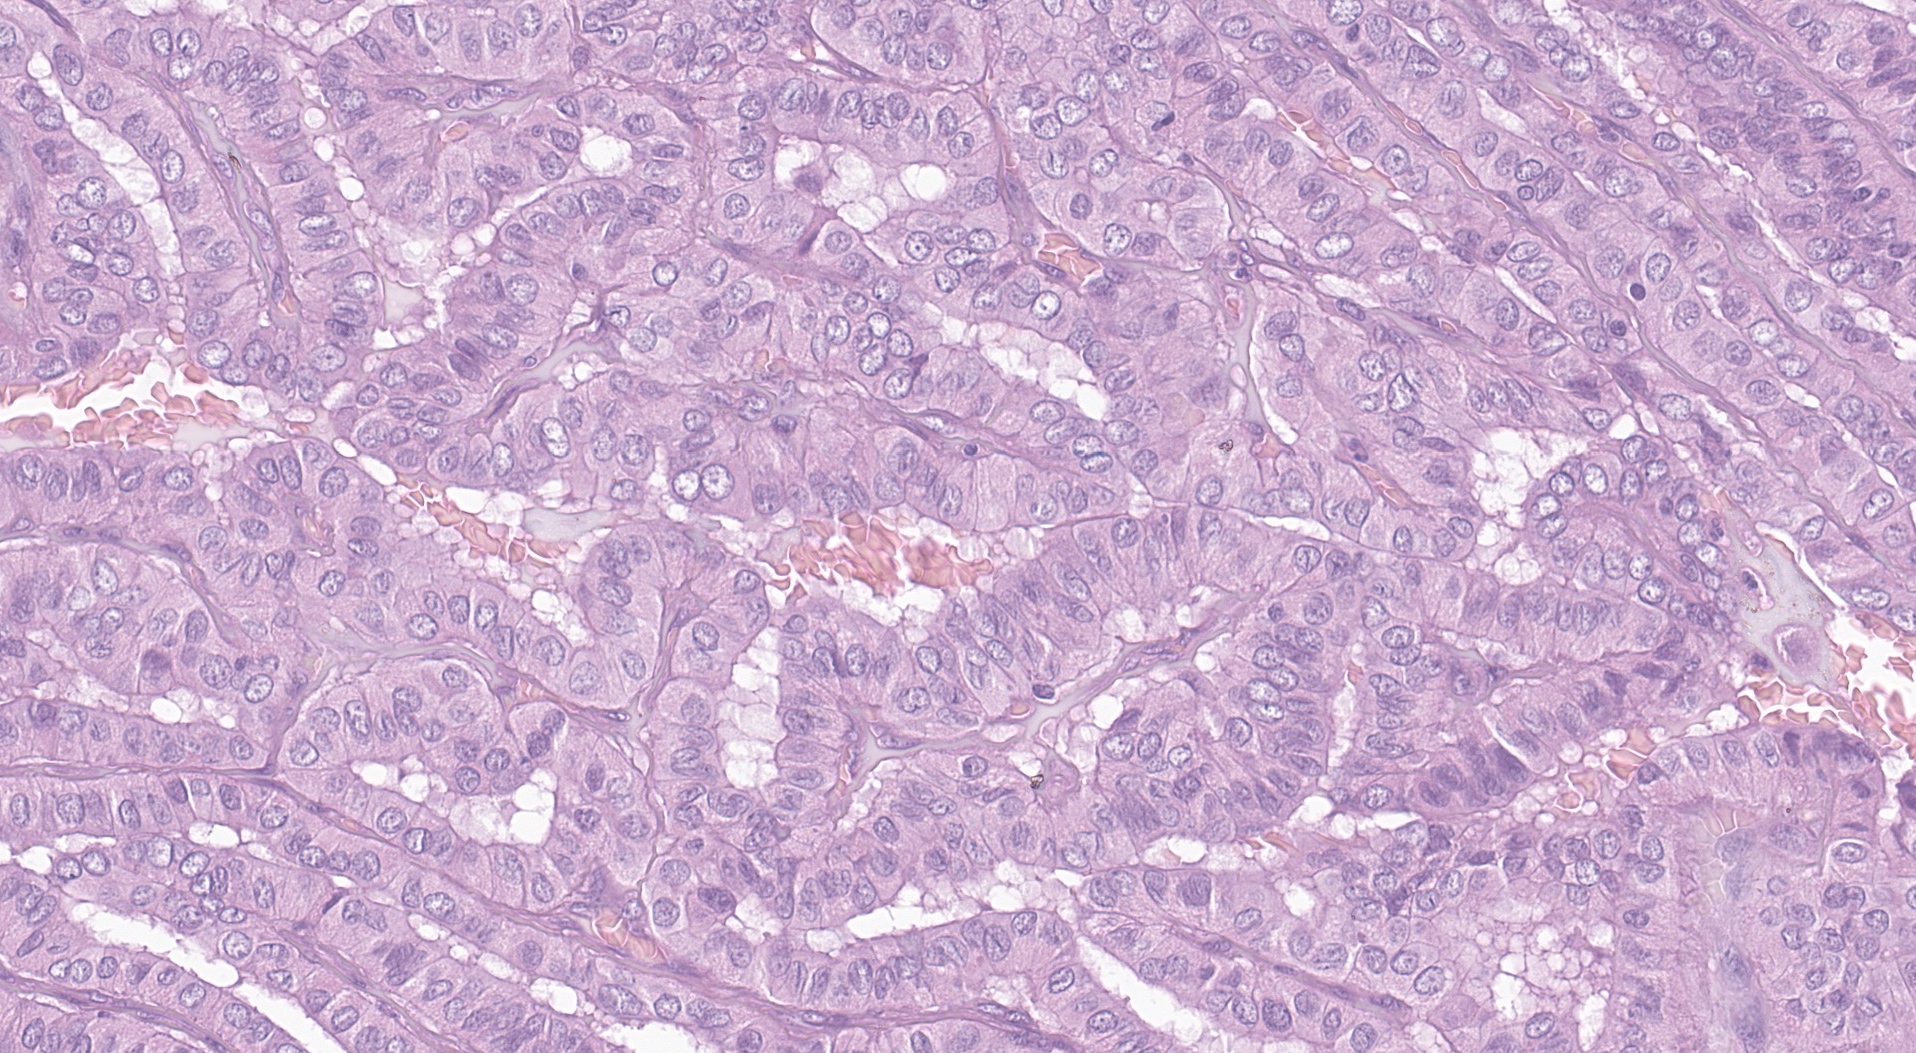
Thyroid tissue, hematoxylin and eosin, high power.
The appearance is that of papillary thyroid carcinoma.